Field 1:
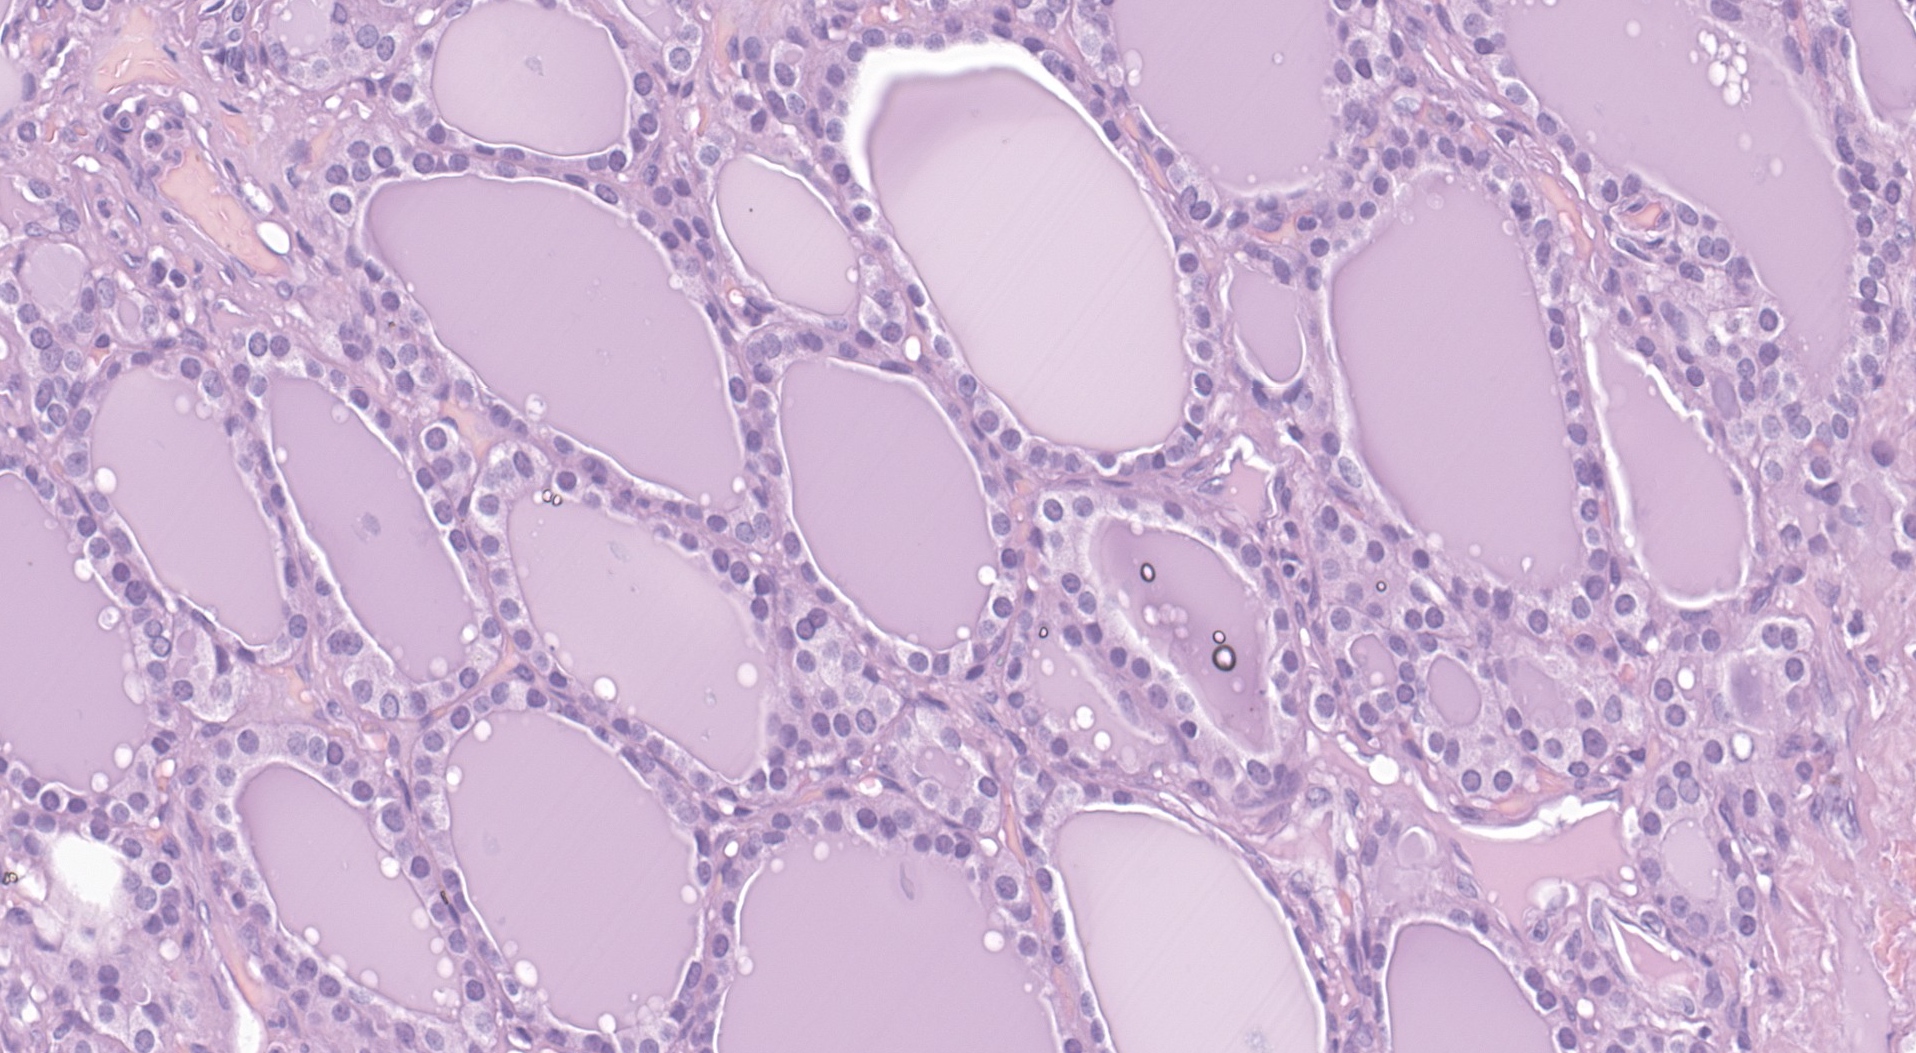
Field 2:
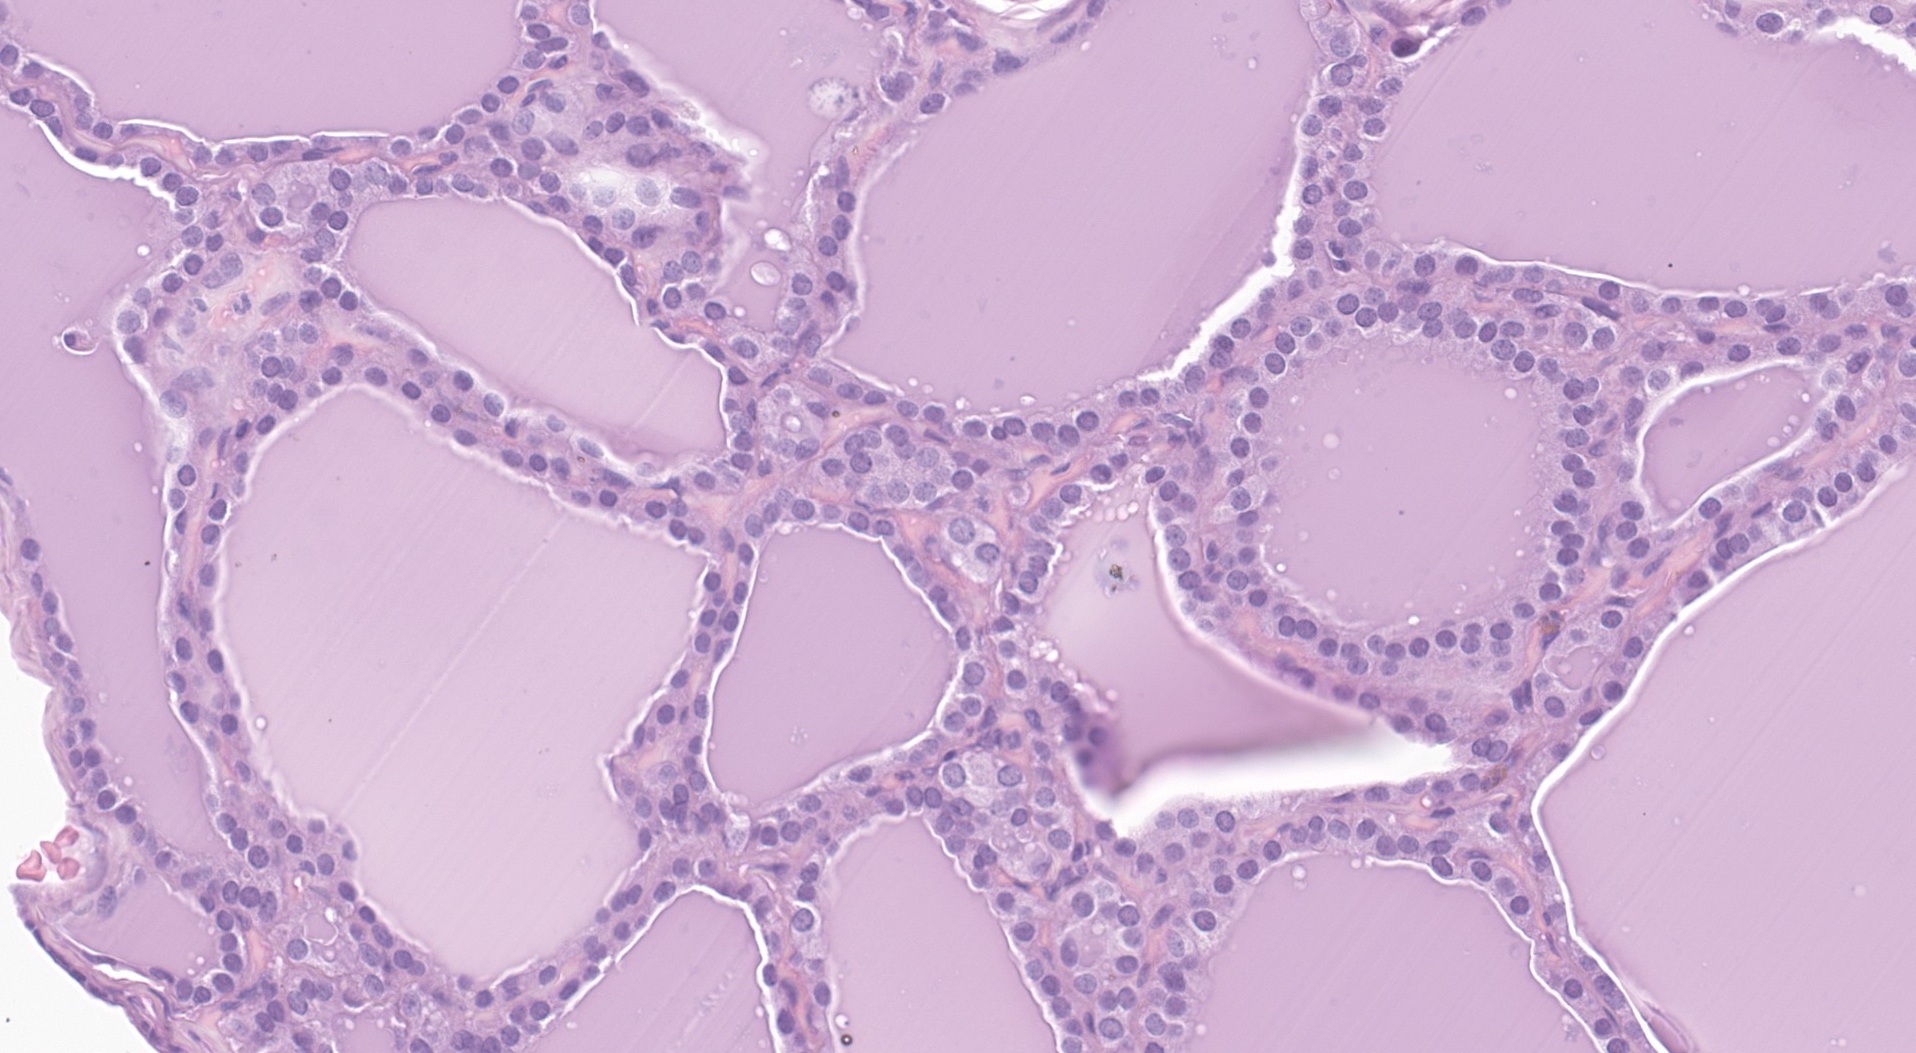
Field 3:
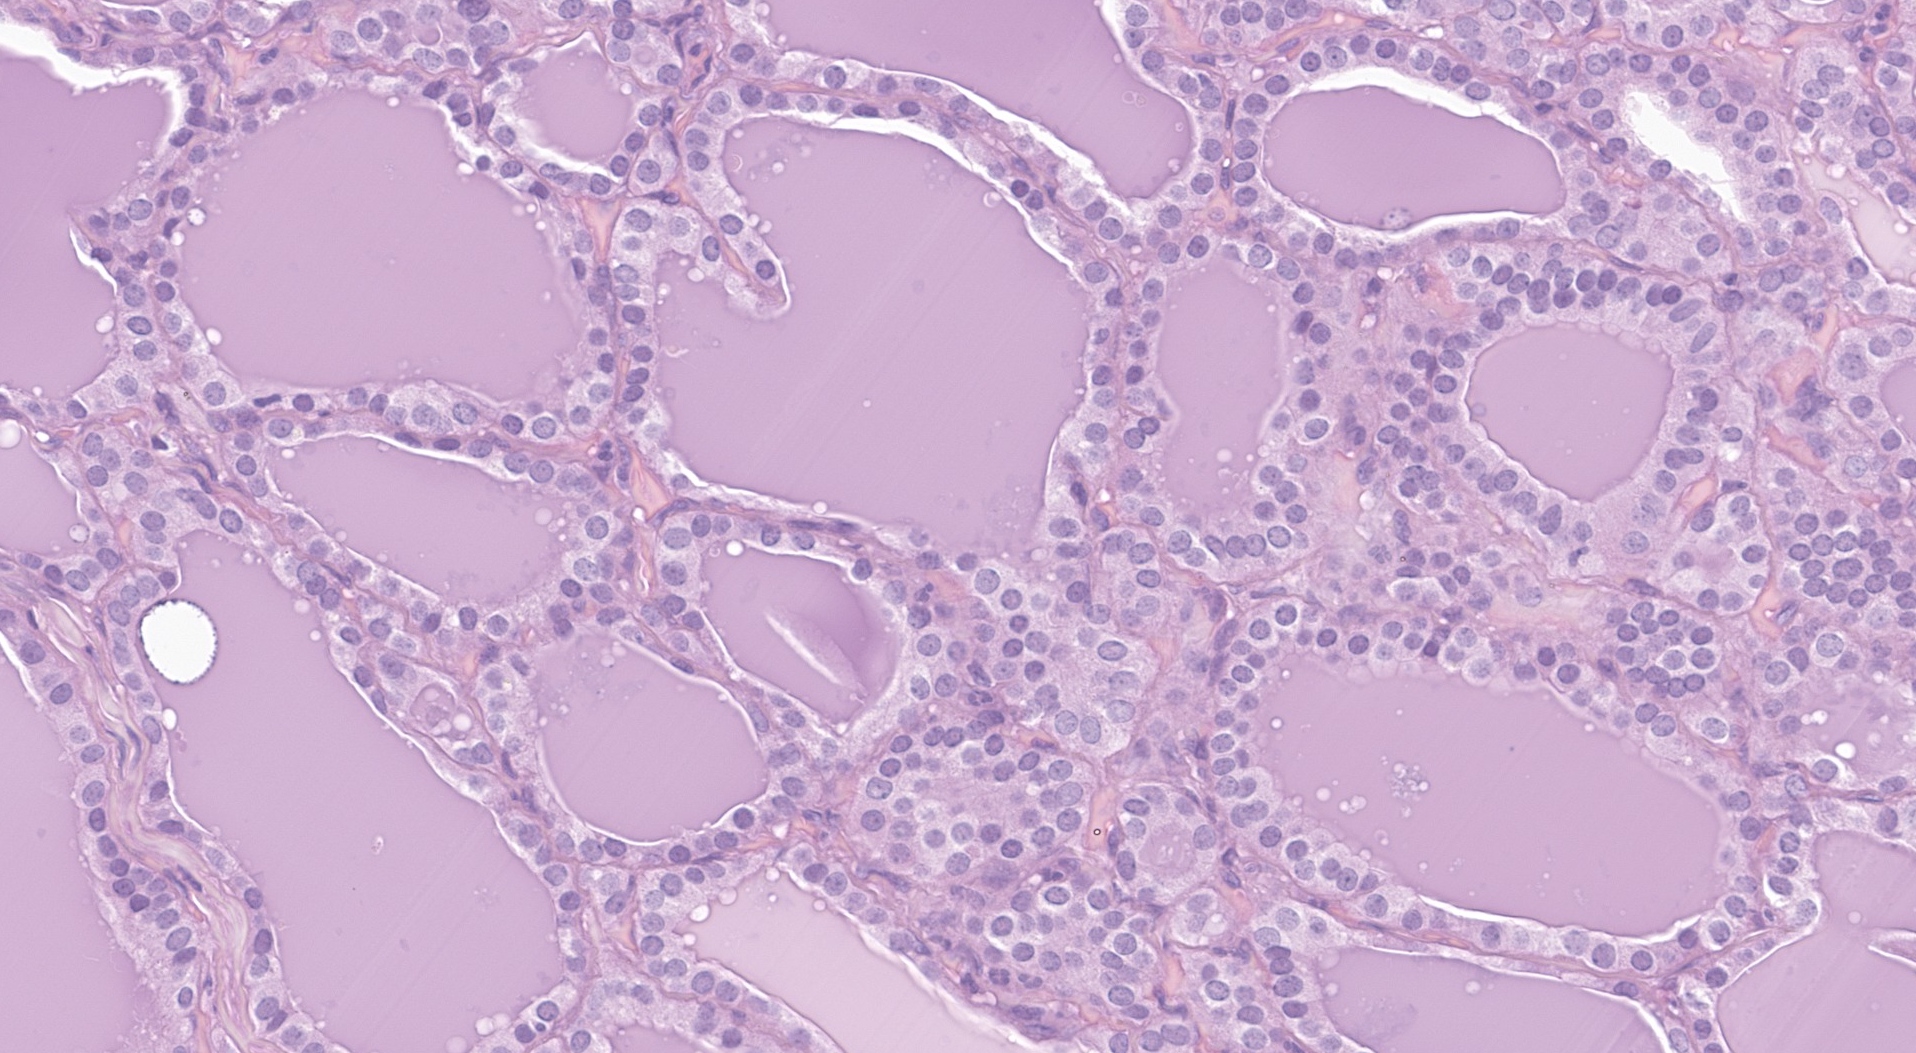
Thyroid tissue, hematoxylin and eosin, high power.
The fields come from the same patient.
Features of papillary thyroid carcinoma are not seen.